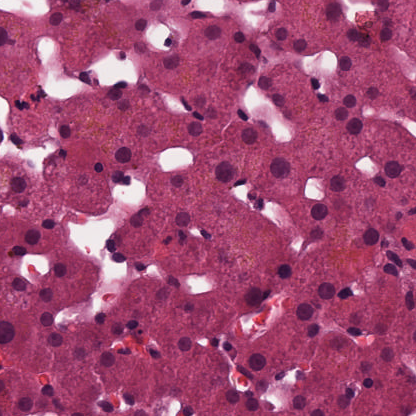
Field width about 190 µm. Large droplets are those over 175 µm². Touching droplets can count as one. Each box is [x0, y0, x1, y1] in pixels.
Donor liver biopsy, H&E.
No fat droplets are marked in this field.